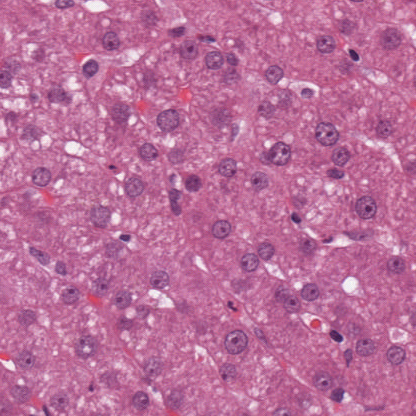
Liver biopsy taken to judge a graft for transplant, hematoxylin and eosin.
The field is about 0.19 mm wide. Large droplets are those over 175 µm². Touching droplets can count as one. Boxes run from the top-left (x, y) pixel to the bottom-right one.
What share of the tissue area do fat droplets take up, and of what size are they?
About 1%.
Only small droplets, about 25 in all.